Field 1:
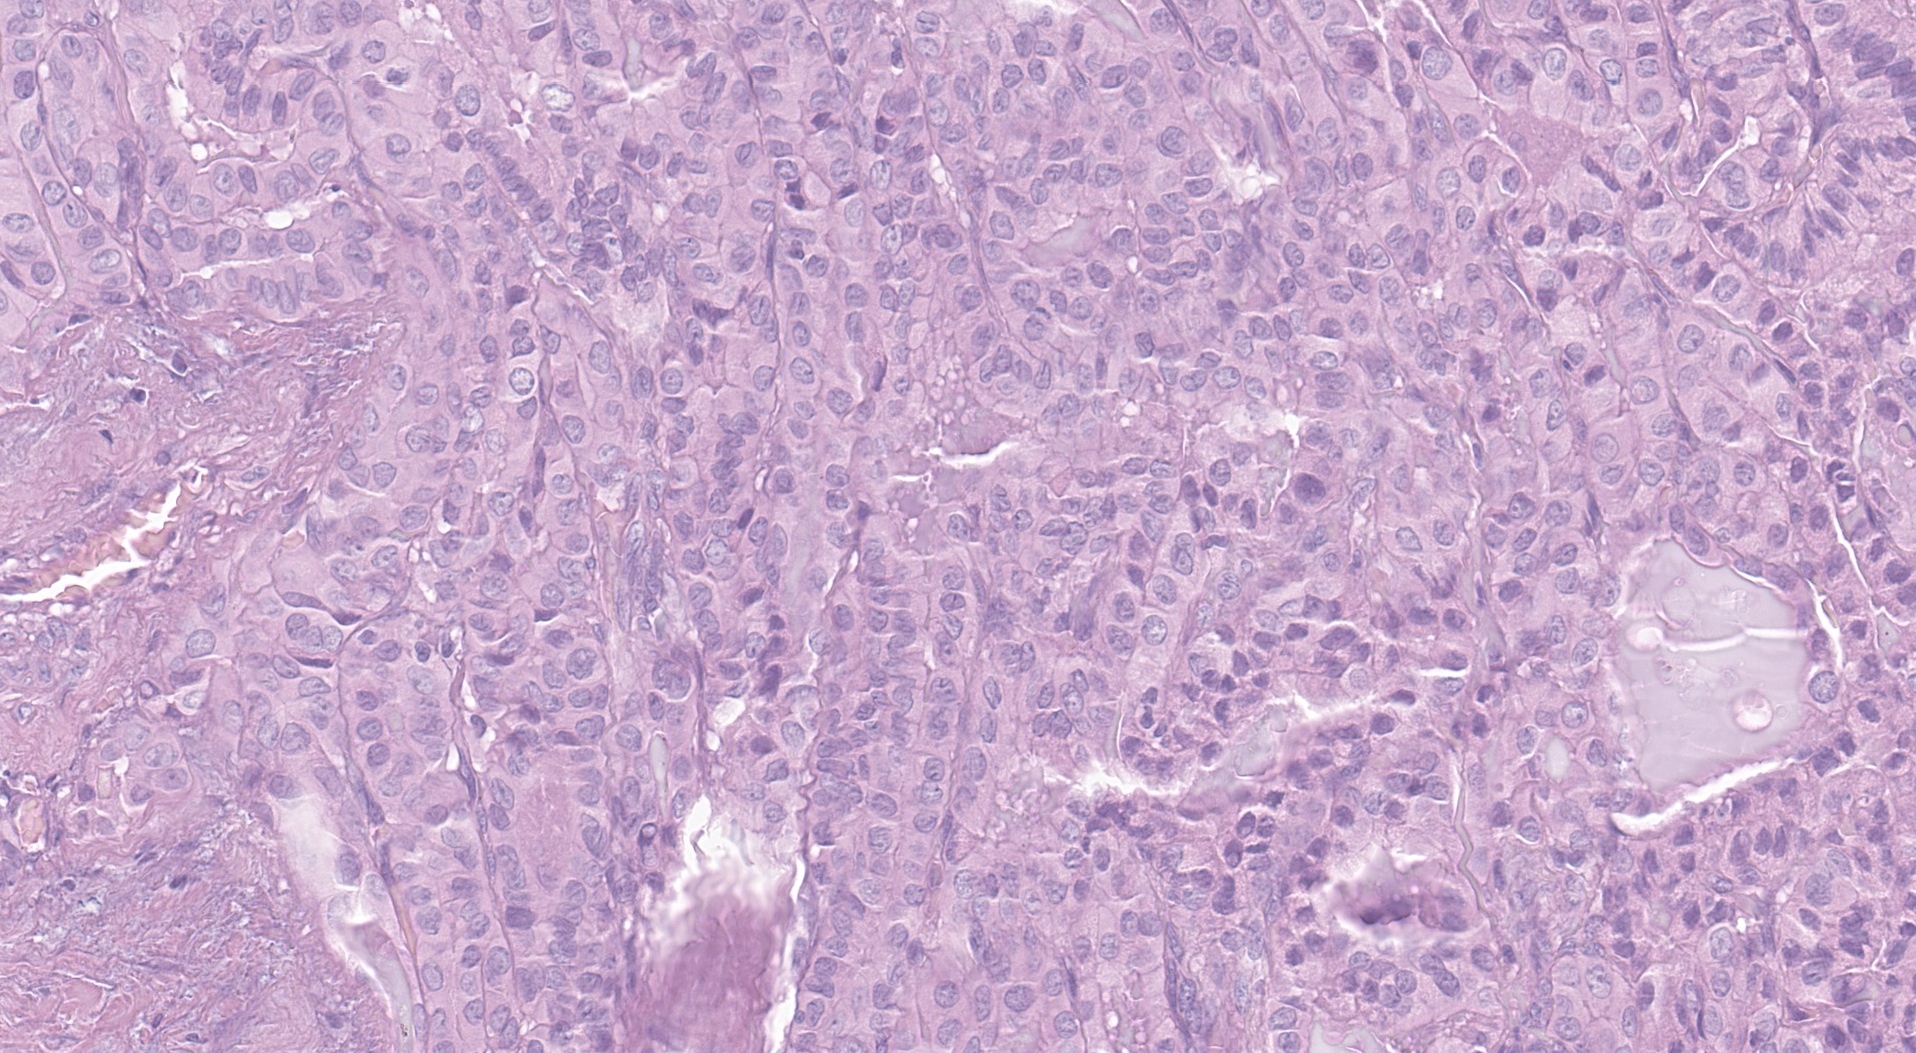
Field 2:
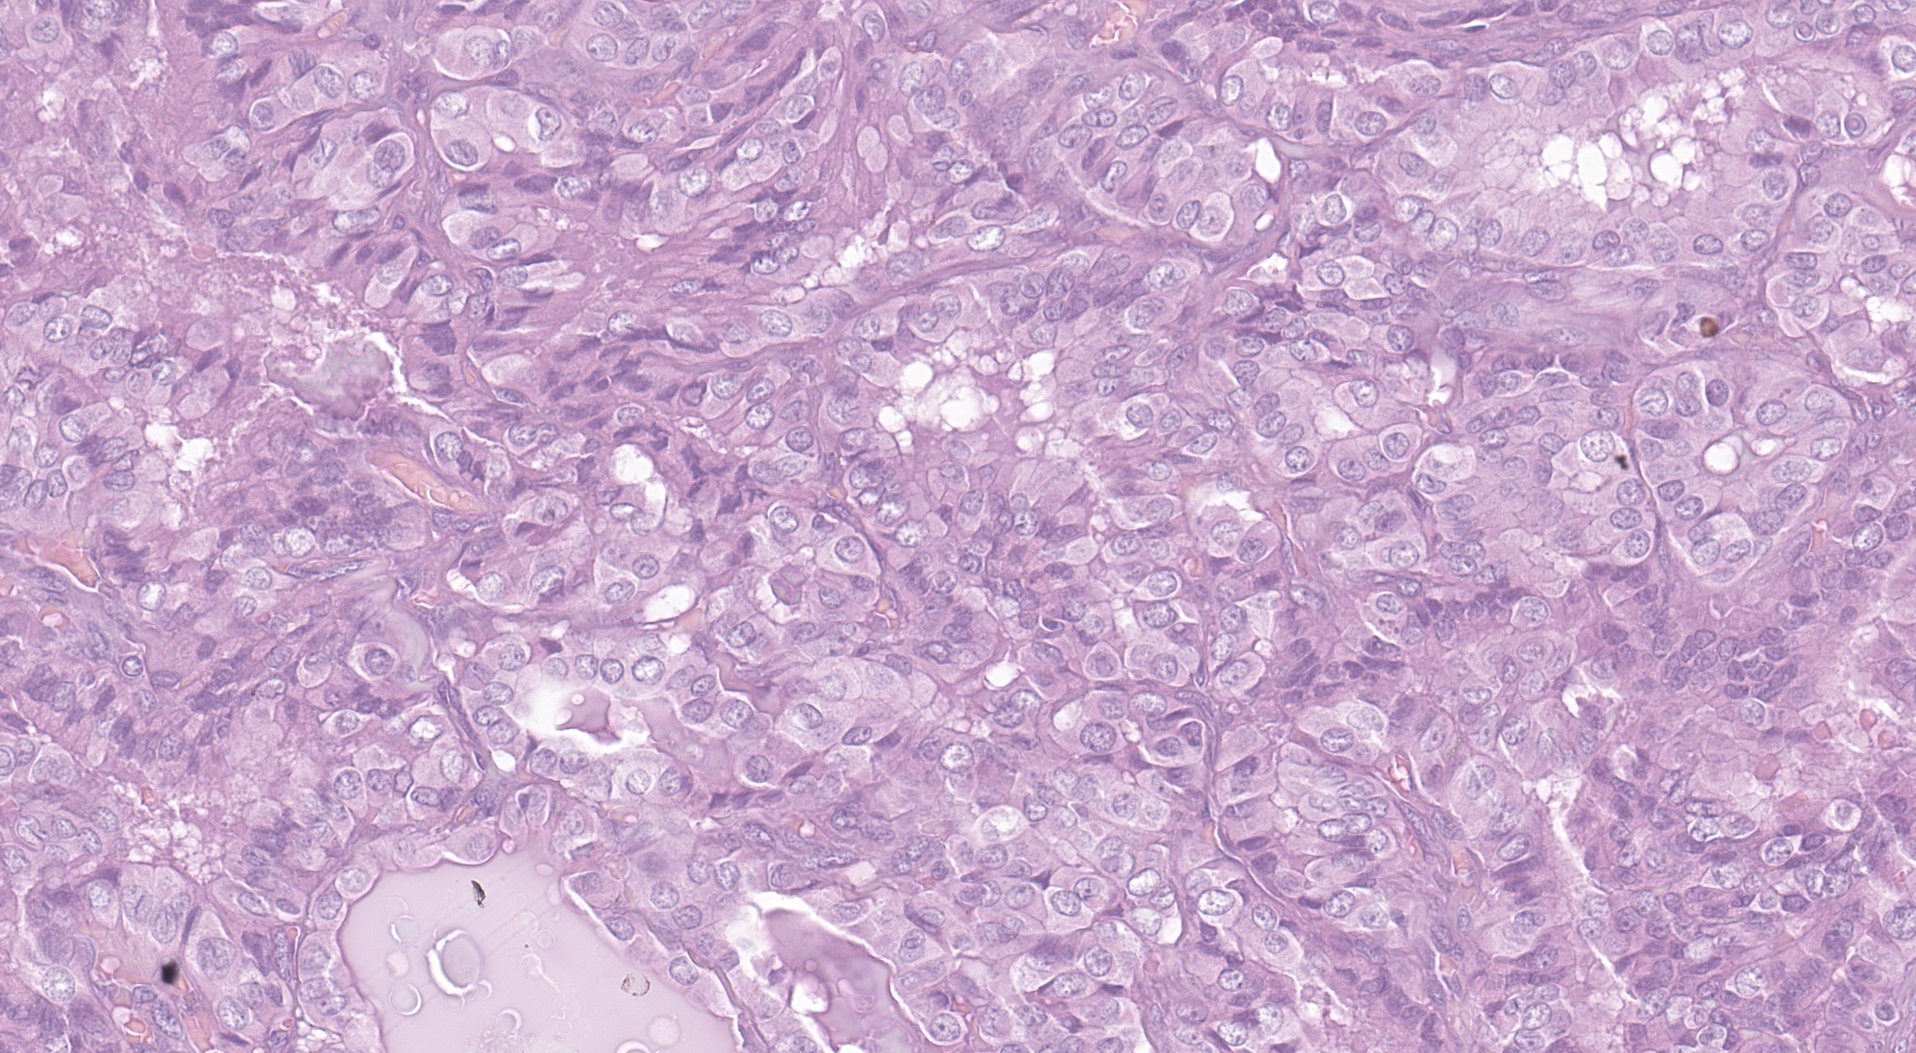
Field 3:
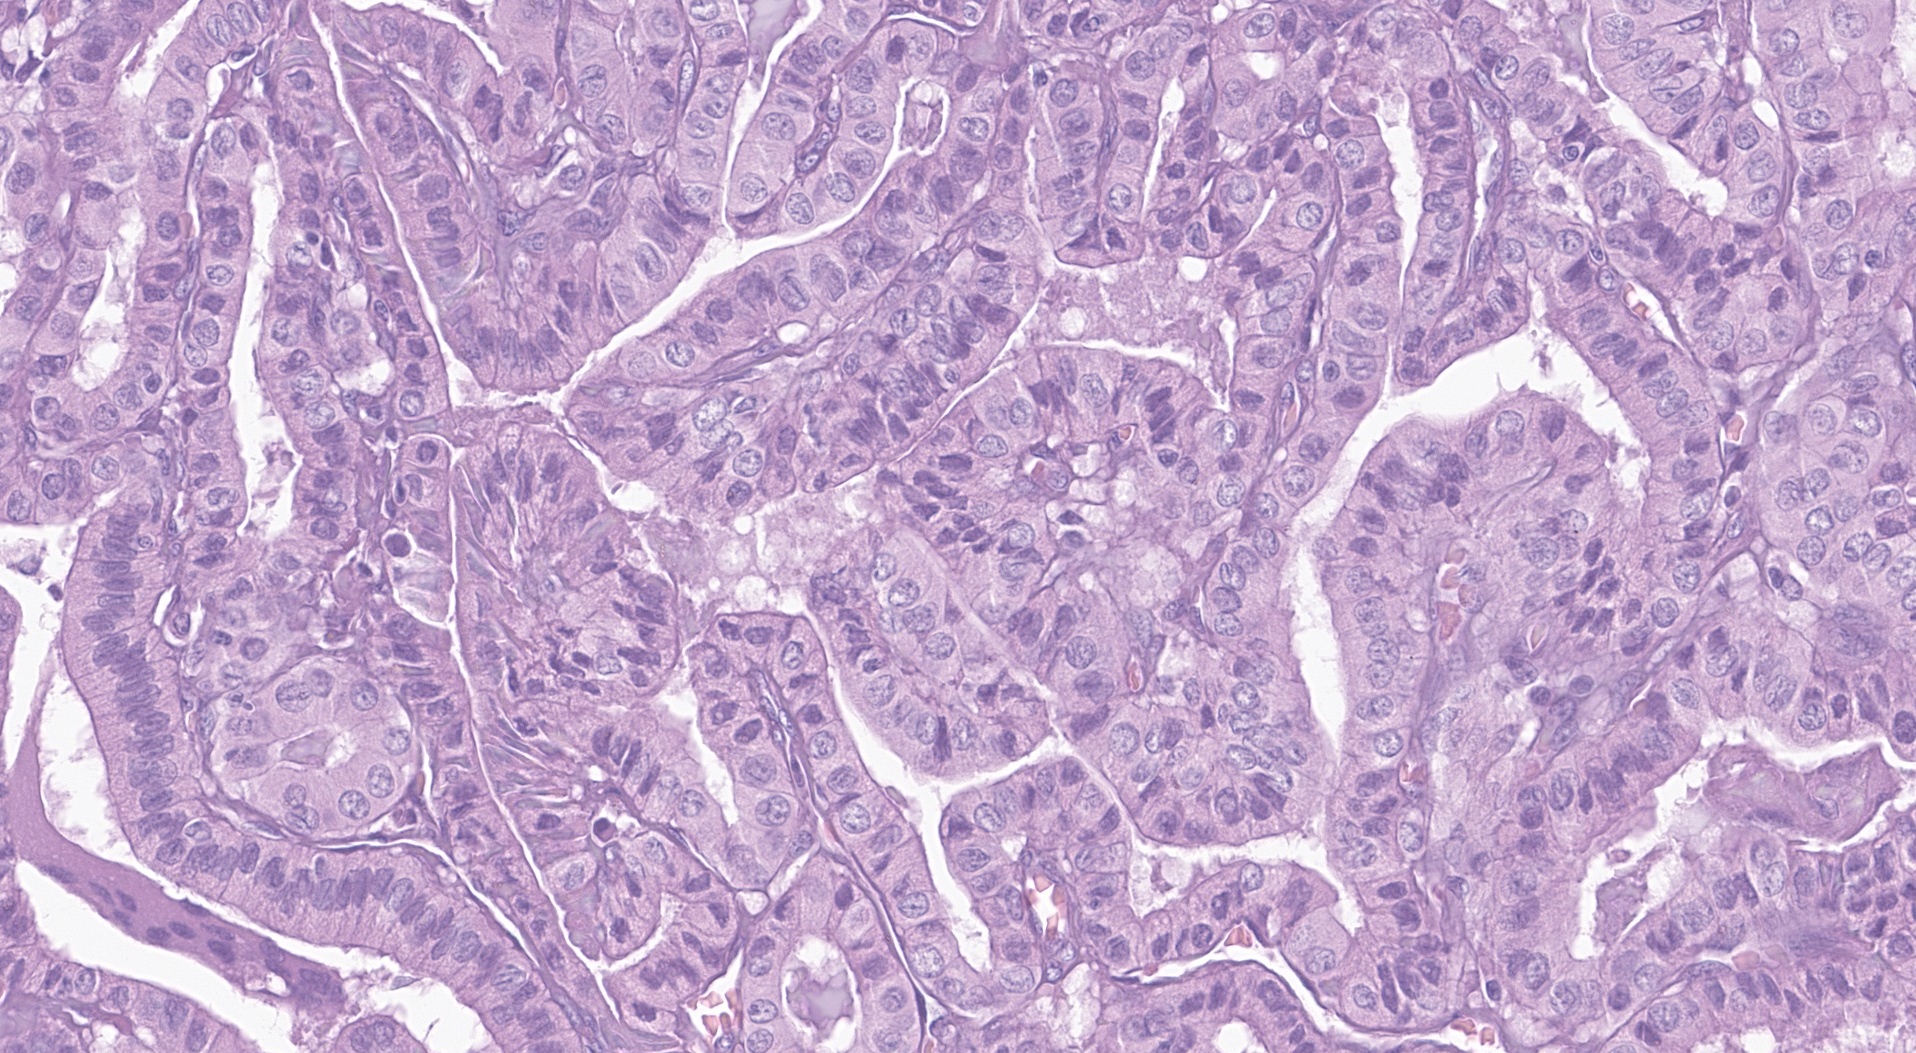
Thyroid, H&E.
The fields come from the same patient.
Field 1: consistent with papillary carcinoma.
Field 2: consistent with papillary carcinoma.
Field 3: consistent with papillary carcinoma.